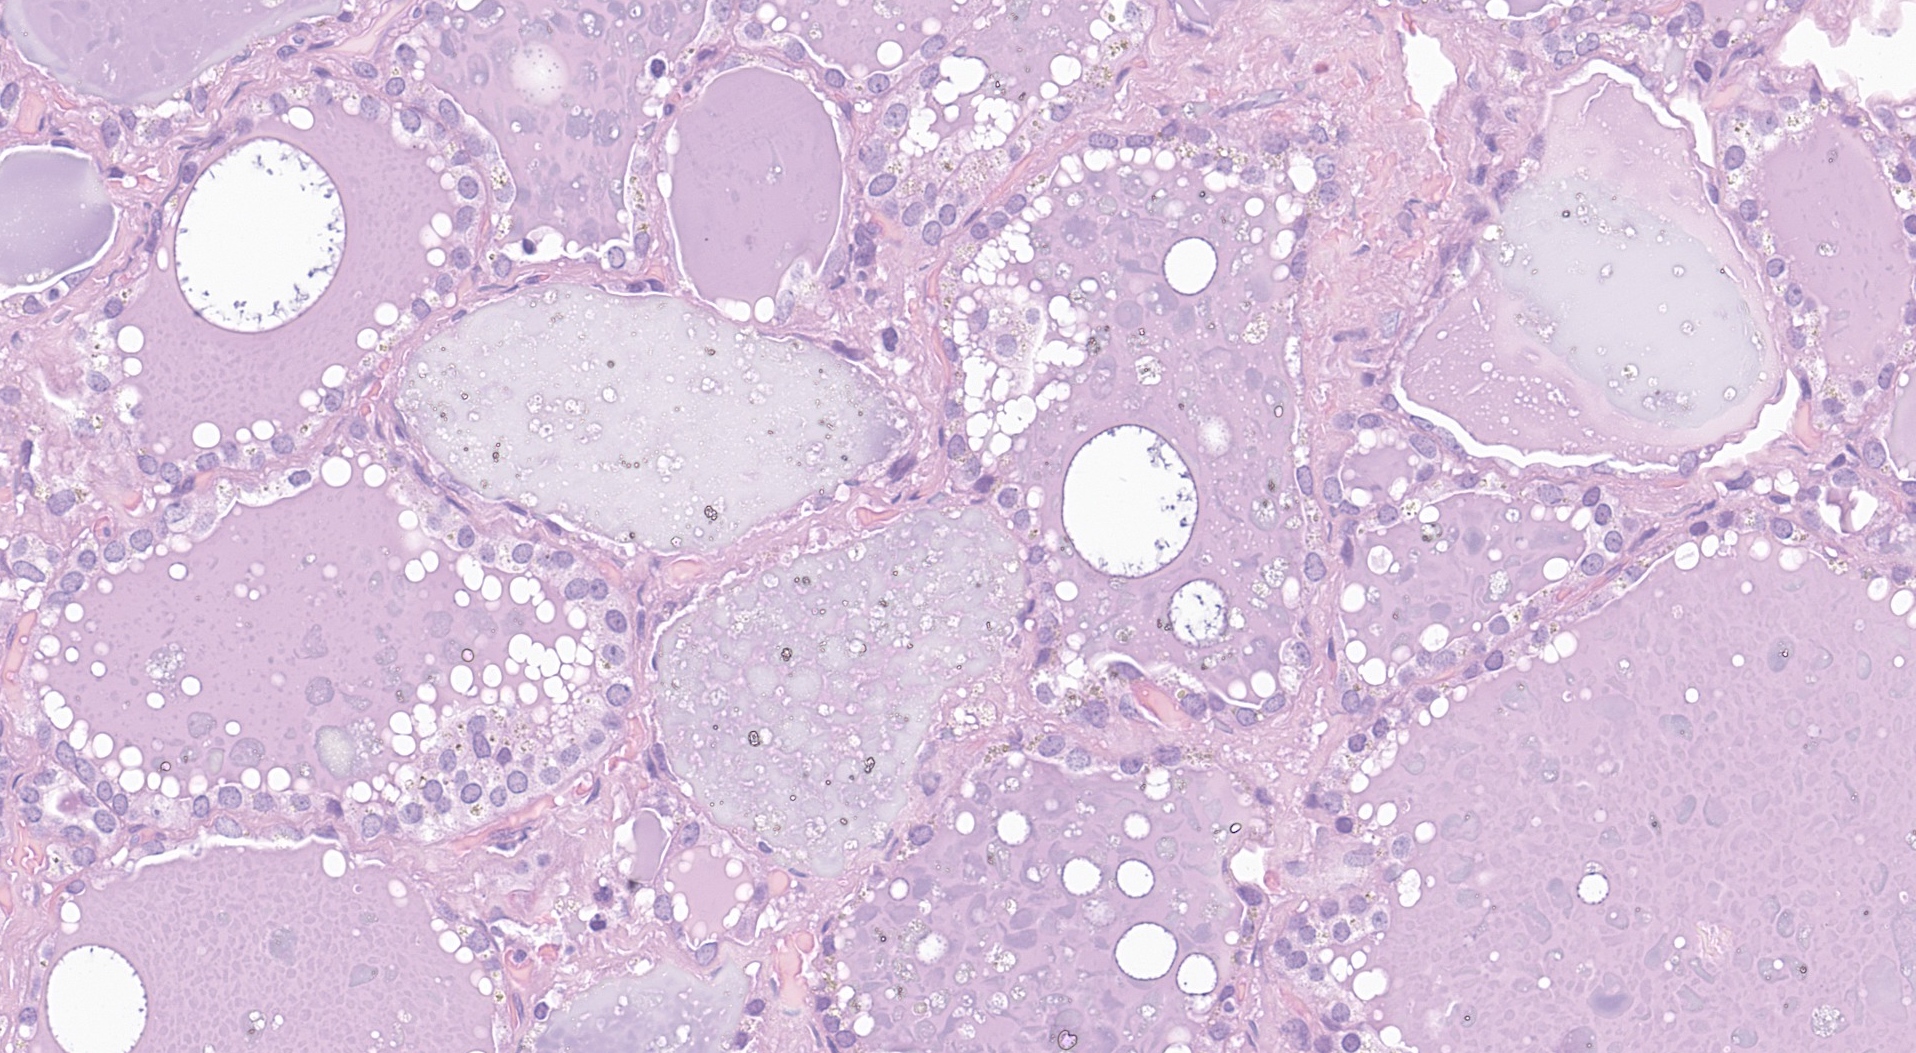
Thyroid tissue, hematoxylin and eosin, high power.
Features of papillary thyroid carcinoma are not seen.